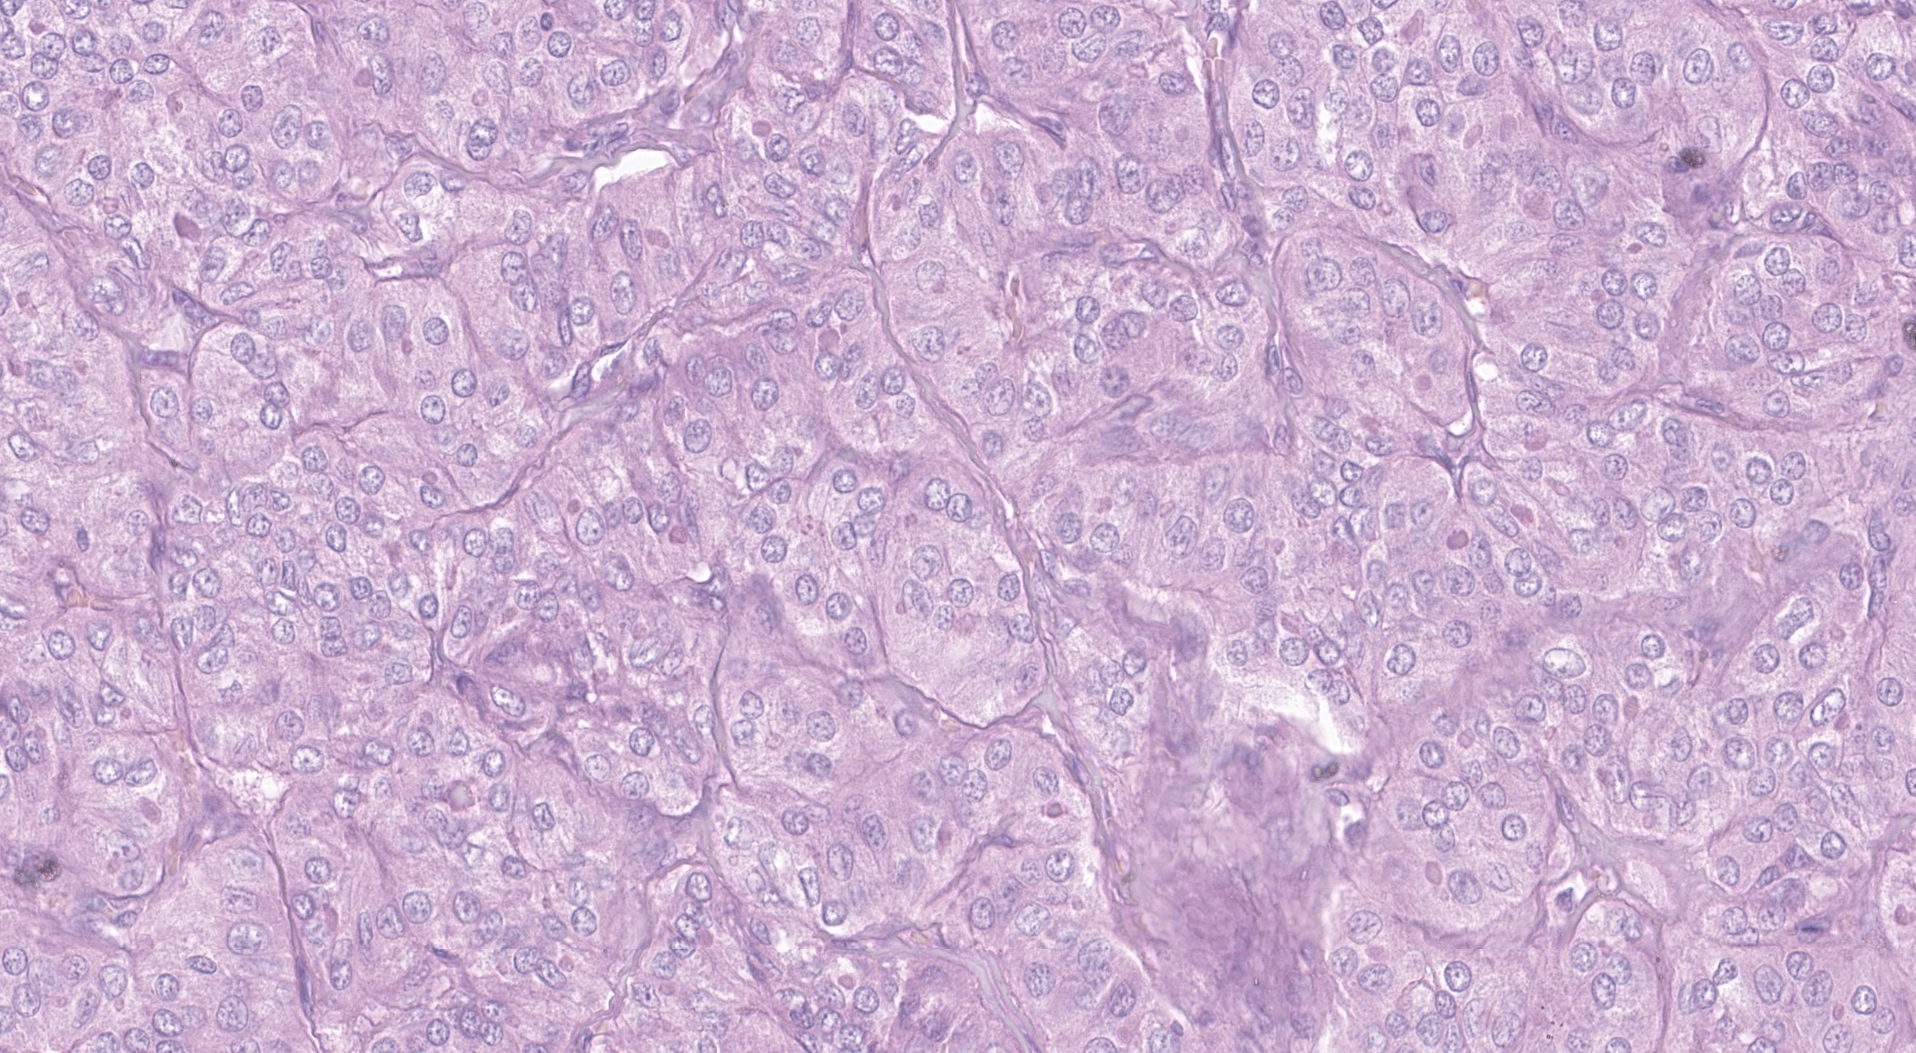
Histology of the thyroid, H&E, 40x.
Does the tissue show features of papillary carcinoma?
Yes. The appearance is that of papillary thyroid carcinoma.